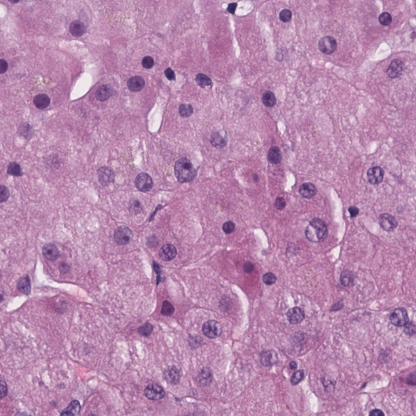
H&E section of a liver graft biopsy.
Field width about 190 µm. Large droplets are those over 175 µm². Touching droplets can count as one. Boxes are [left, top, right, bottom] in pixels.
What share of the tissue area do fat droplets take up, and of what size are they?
Under 0.5%.
A single small droplet.